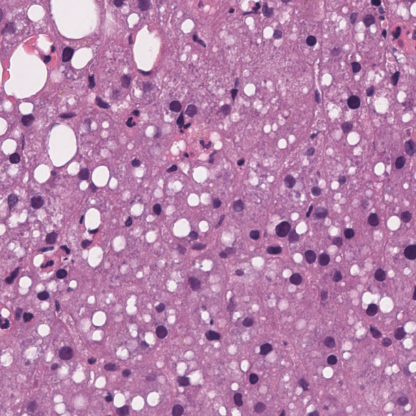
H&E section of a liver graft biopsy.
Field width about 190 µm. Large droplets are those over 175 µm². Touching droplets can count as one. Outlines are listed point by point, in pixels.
Fat droplets take up about 10% of the tissue in this field, mostly small droplets by area: 4 large droplets (about 2.8% of the tissue) and about 145 small droplets.
The large droplets:
(22, 44) (20, 44) (14, 52) (14, 55) (10, 62) (10, 77) (4, 87) (5, 93) (7, 95) (10, 95) (10, 97) (34, 96) (39, 91) (46, 79) (44, 63) (38, 57) (29, 56)
(65, 125) (54, 126) (49, 134) (48, 149) (54, 165) (60, 165) (67, 162) (72, 157) (75, 150) (73, 132)
(52, 0) (52, 13) (63, 32) (82, 36) (95, 28) (98, 21) (98, 0)
(142, 26) (139, 27) (137, 30) (137, 35) (133, 46) (134, 60) (135, 63) (141, 67) (142, 69) (148, 70) (153, 65) (153, 63) (155, 60) (156, 50) (158, 47) (158, 43) (159, 42) (159, 36) (158, 35) (158, 32) (155, 28) (151, 26)